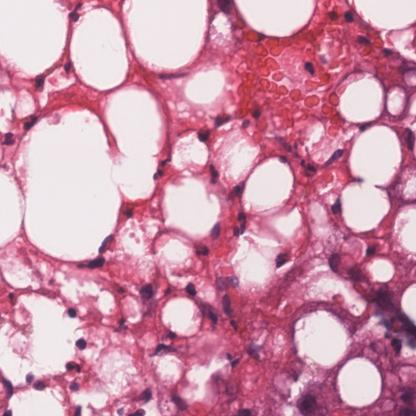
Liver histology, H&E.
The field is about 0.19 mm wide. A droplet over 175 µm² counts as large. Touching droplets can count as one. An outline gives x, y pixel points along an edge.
Steatosis: about 36% of the tissue area
Pattern: mostly large droplets by area
Droplets: about 20 large fat droplets (about 33% of the tissue) and about 20 small fat droplets
6 largest droplets:
(0, 0) (0, 53) (28, 73) (41, 74) (56, 61) (64, 44) (64, 18) (57, 1)
(83, 105) (67, 106) (47, 114) (32, 128) (22, 145) (26, 231) (40, 252) (61, 261) (93, 258) (114, 236) (119, 218) (119, 197) (106, 127) (92, 109)
(25, 293) (22, 296) (22, 301) (32, 319) (32, 340) (30, 349) (32, 359) (39, 370) (52, 376) (57, 376) (62, 373) (64, 368) (74, 357) (75, 328) (73, 321) (66, 309) (61, 305) (40, 295) (29, 292)
(94, 8) (85, 12) (74, 28) (73, 50) (75, 65) (81, 78) (95, 89) (111, 88) (121, 83) (127, 74) (127, 55) (119, 29) (115, 22) (102, 9)
(123, 89) (112, 100) (107, 111) (107, 120) (120, 151) (118, 182) (121, 190) (129, 197) (134, 199) (145, 198) (155, 190) (157, 155) (162, 138) (162, 120) (147, 94) (134, 89)
(127, 0) (132, 39) (137, 49) (150, 62) (172, 71) (187, 65) (193, 59) (205, 26) (206, 0)